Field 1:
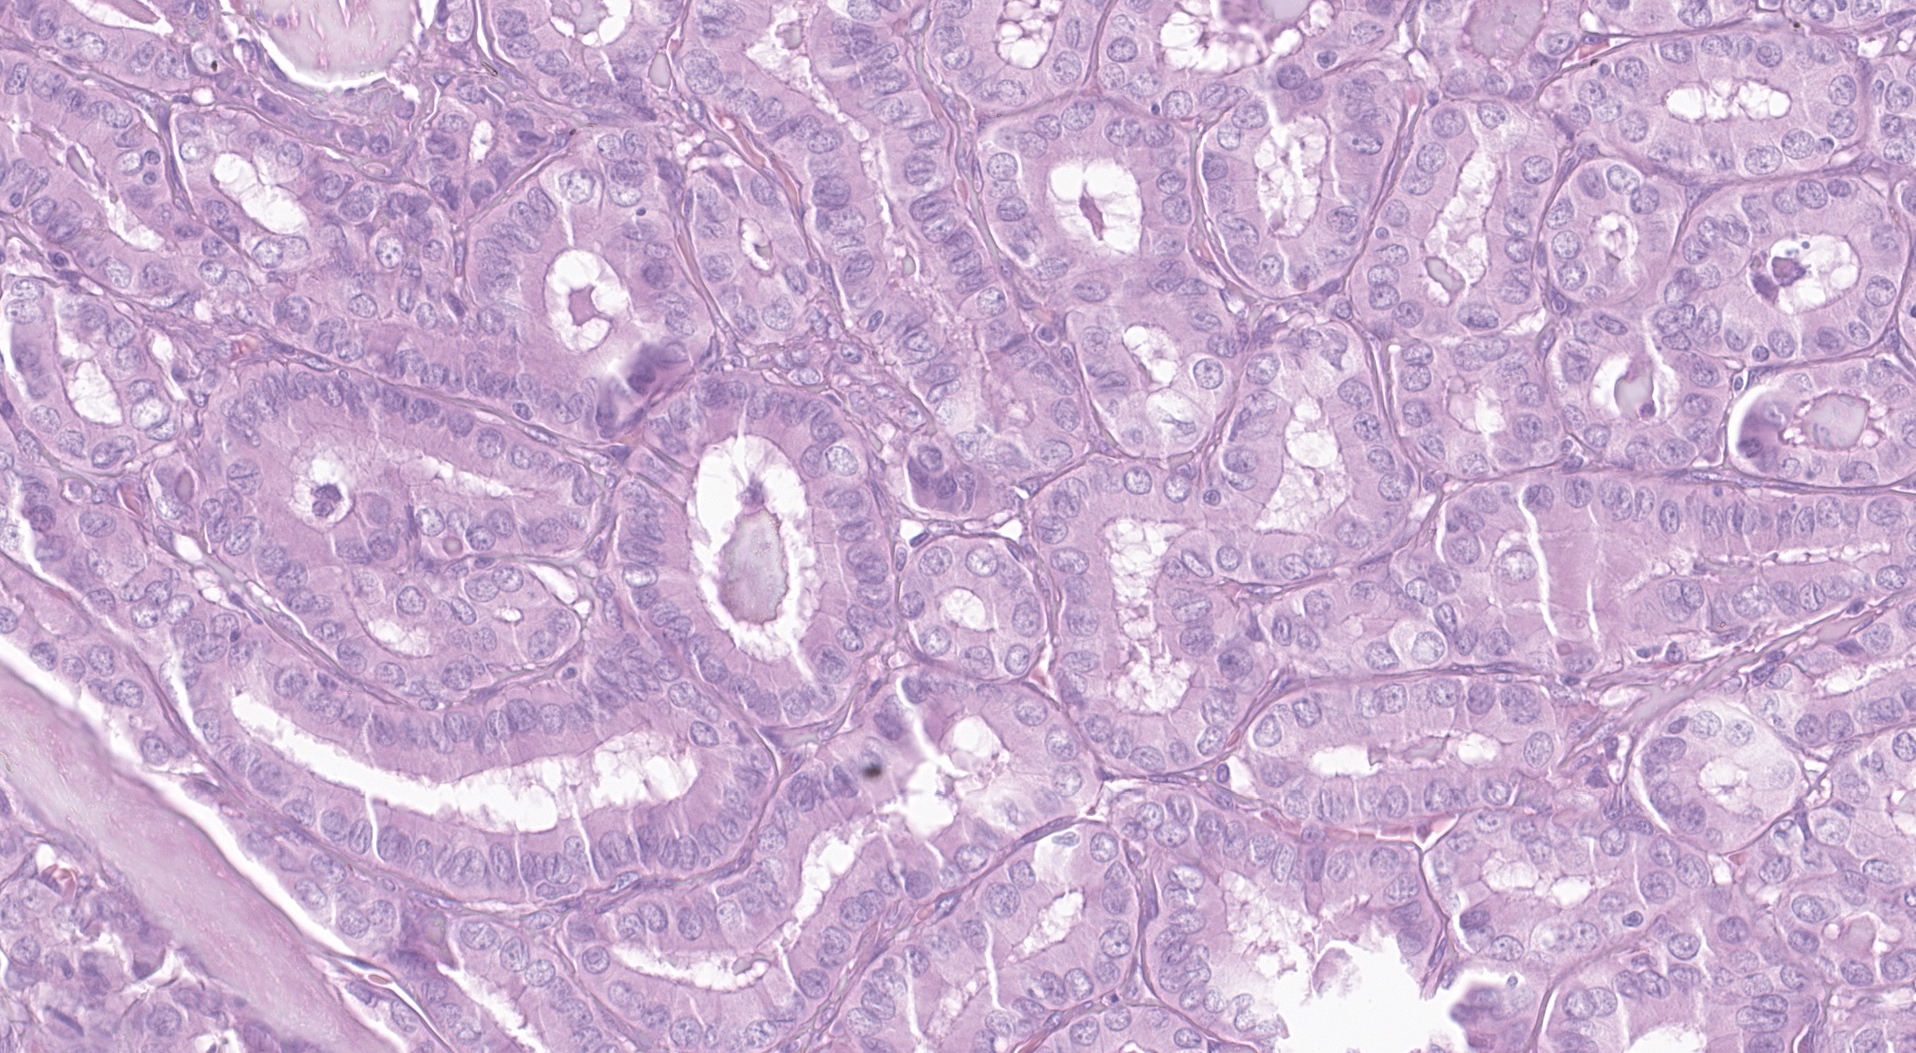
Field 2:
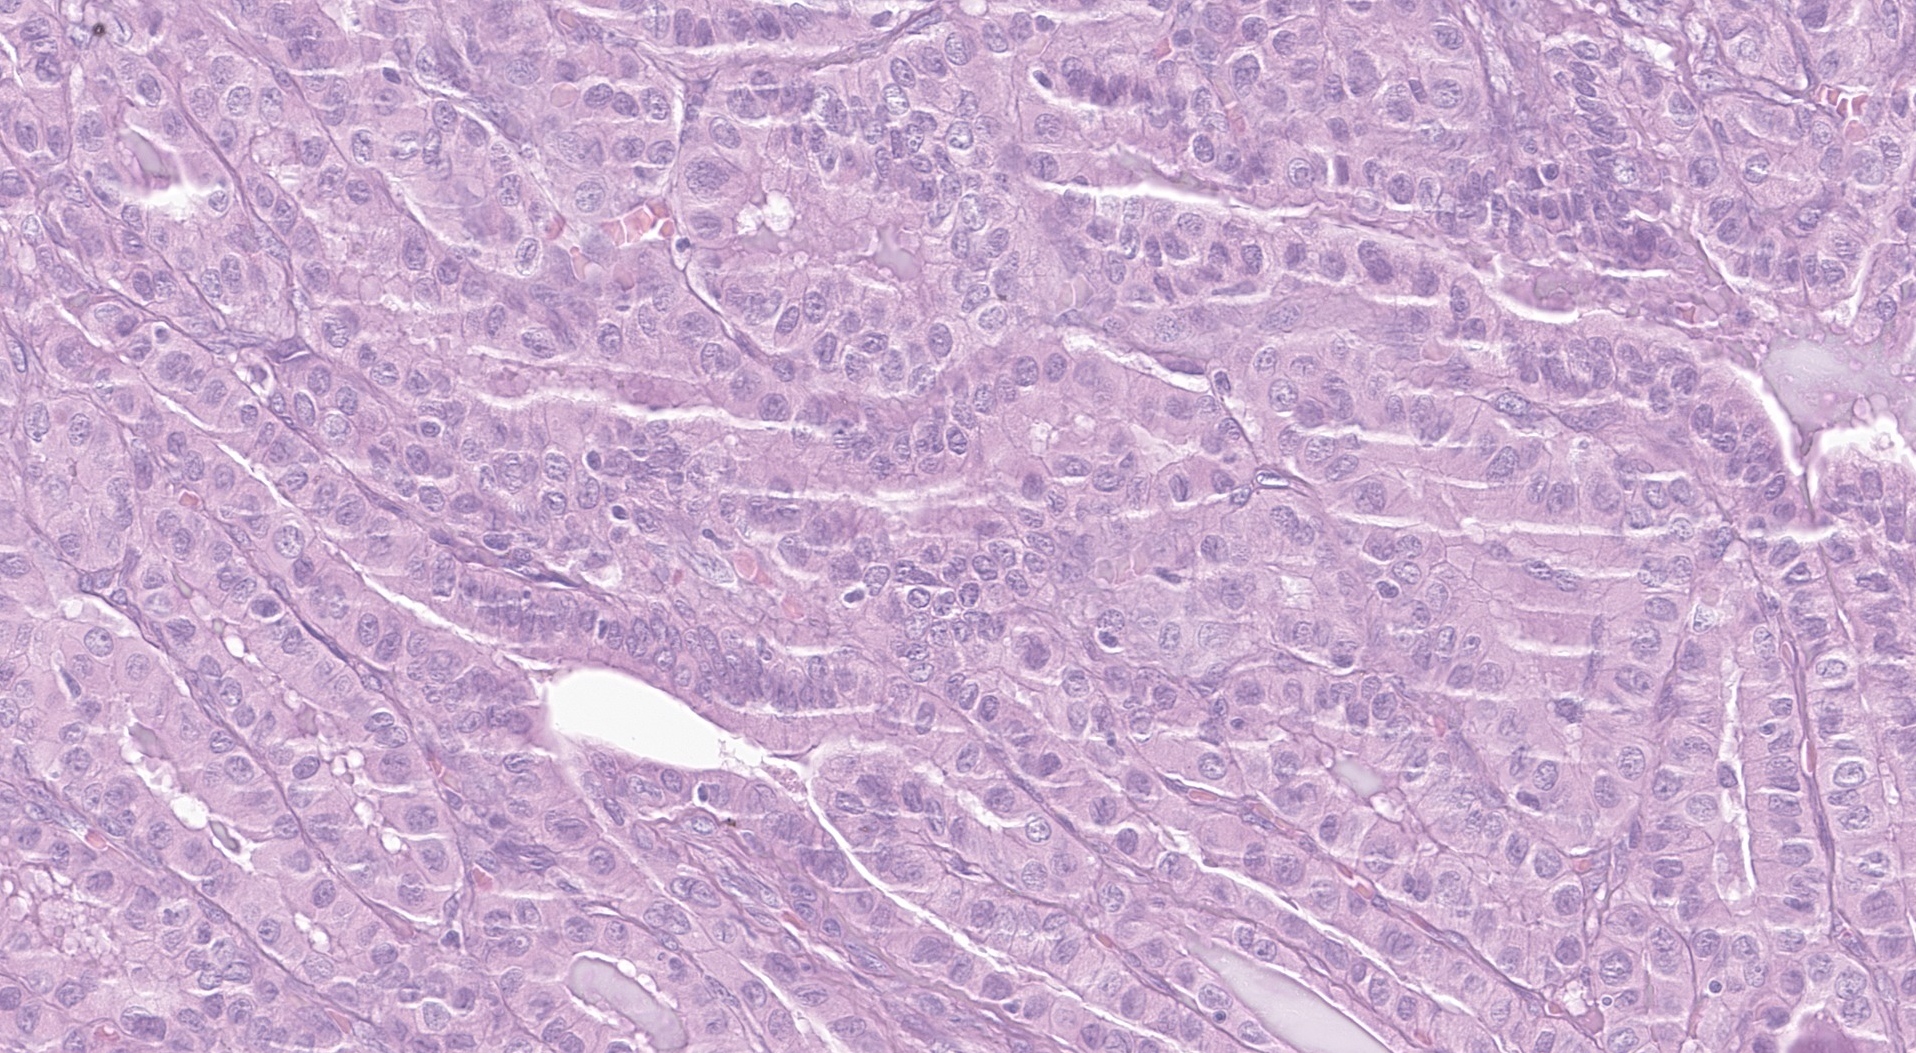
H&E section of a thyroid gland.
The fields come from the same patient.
Findings: features of papillary thyroid carcinoma (PTC).